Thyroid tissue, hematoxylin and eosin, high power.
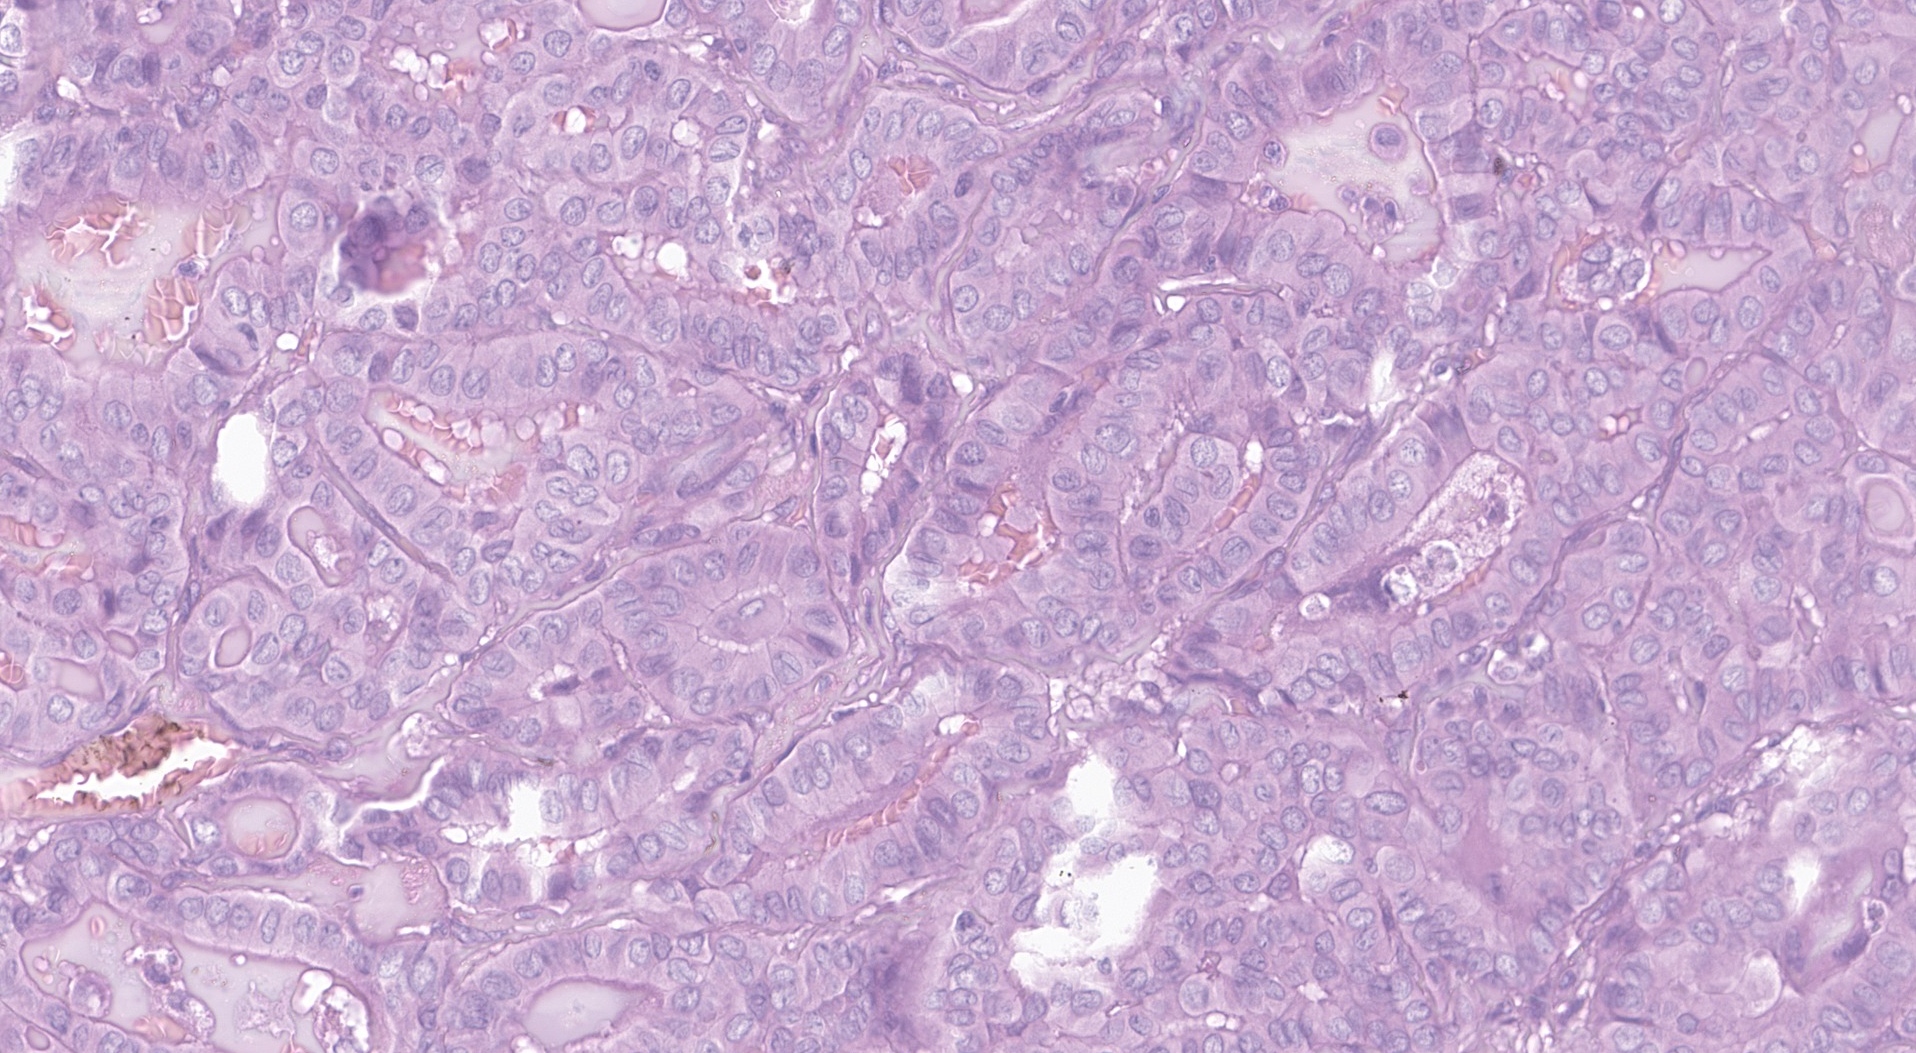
Impression: features of papillary thyroid carcinoma (PTC).